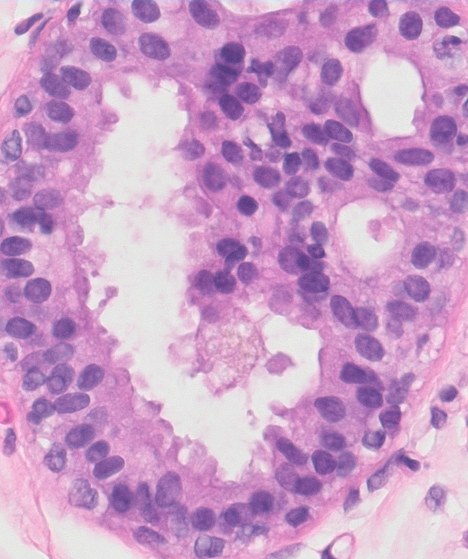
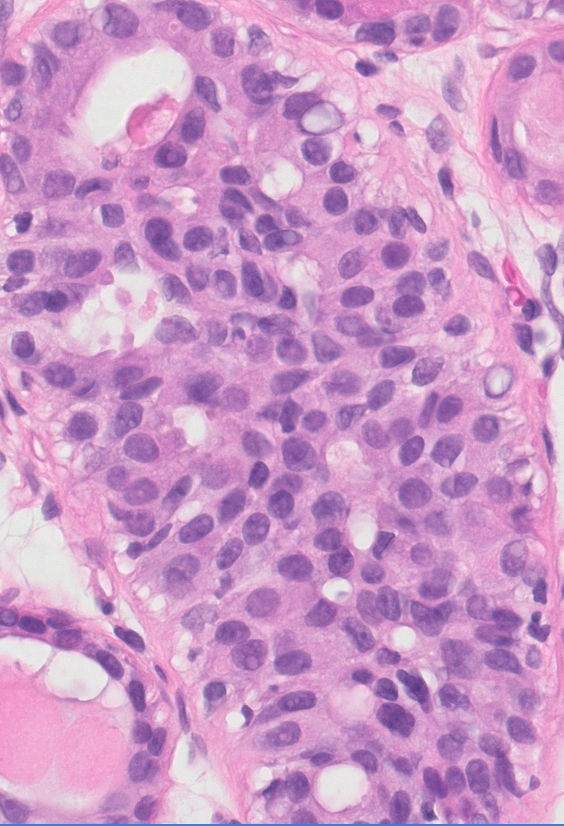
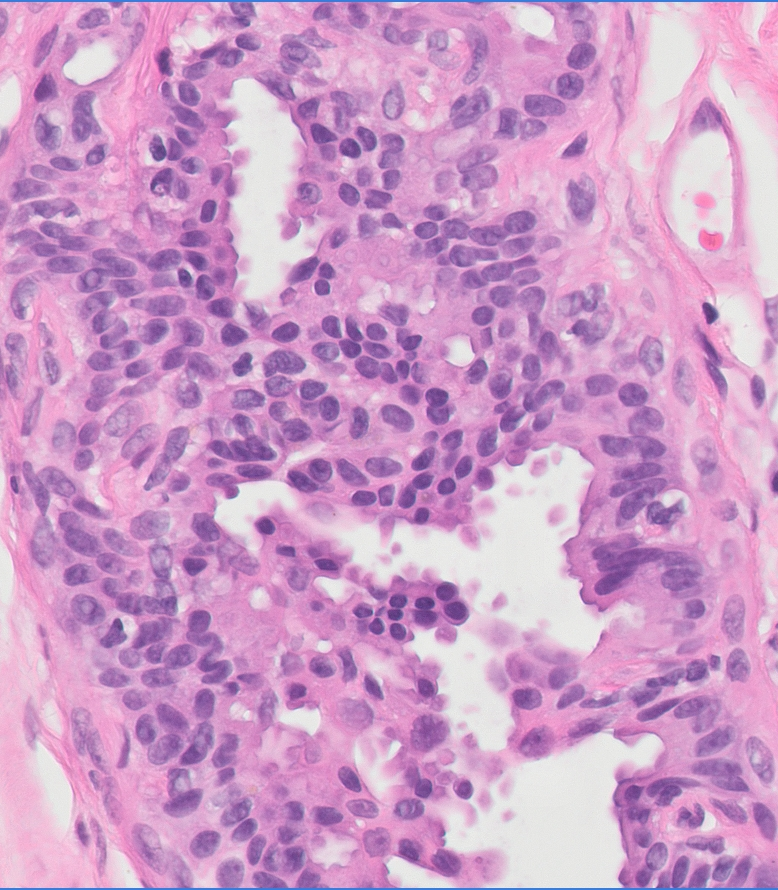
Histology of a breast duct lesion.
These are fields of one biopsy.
Intraductal lesion: usual ductal hyperplasia.